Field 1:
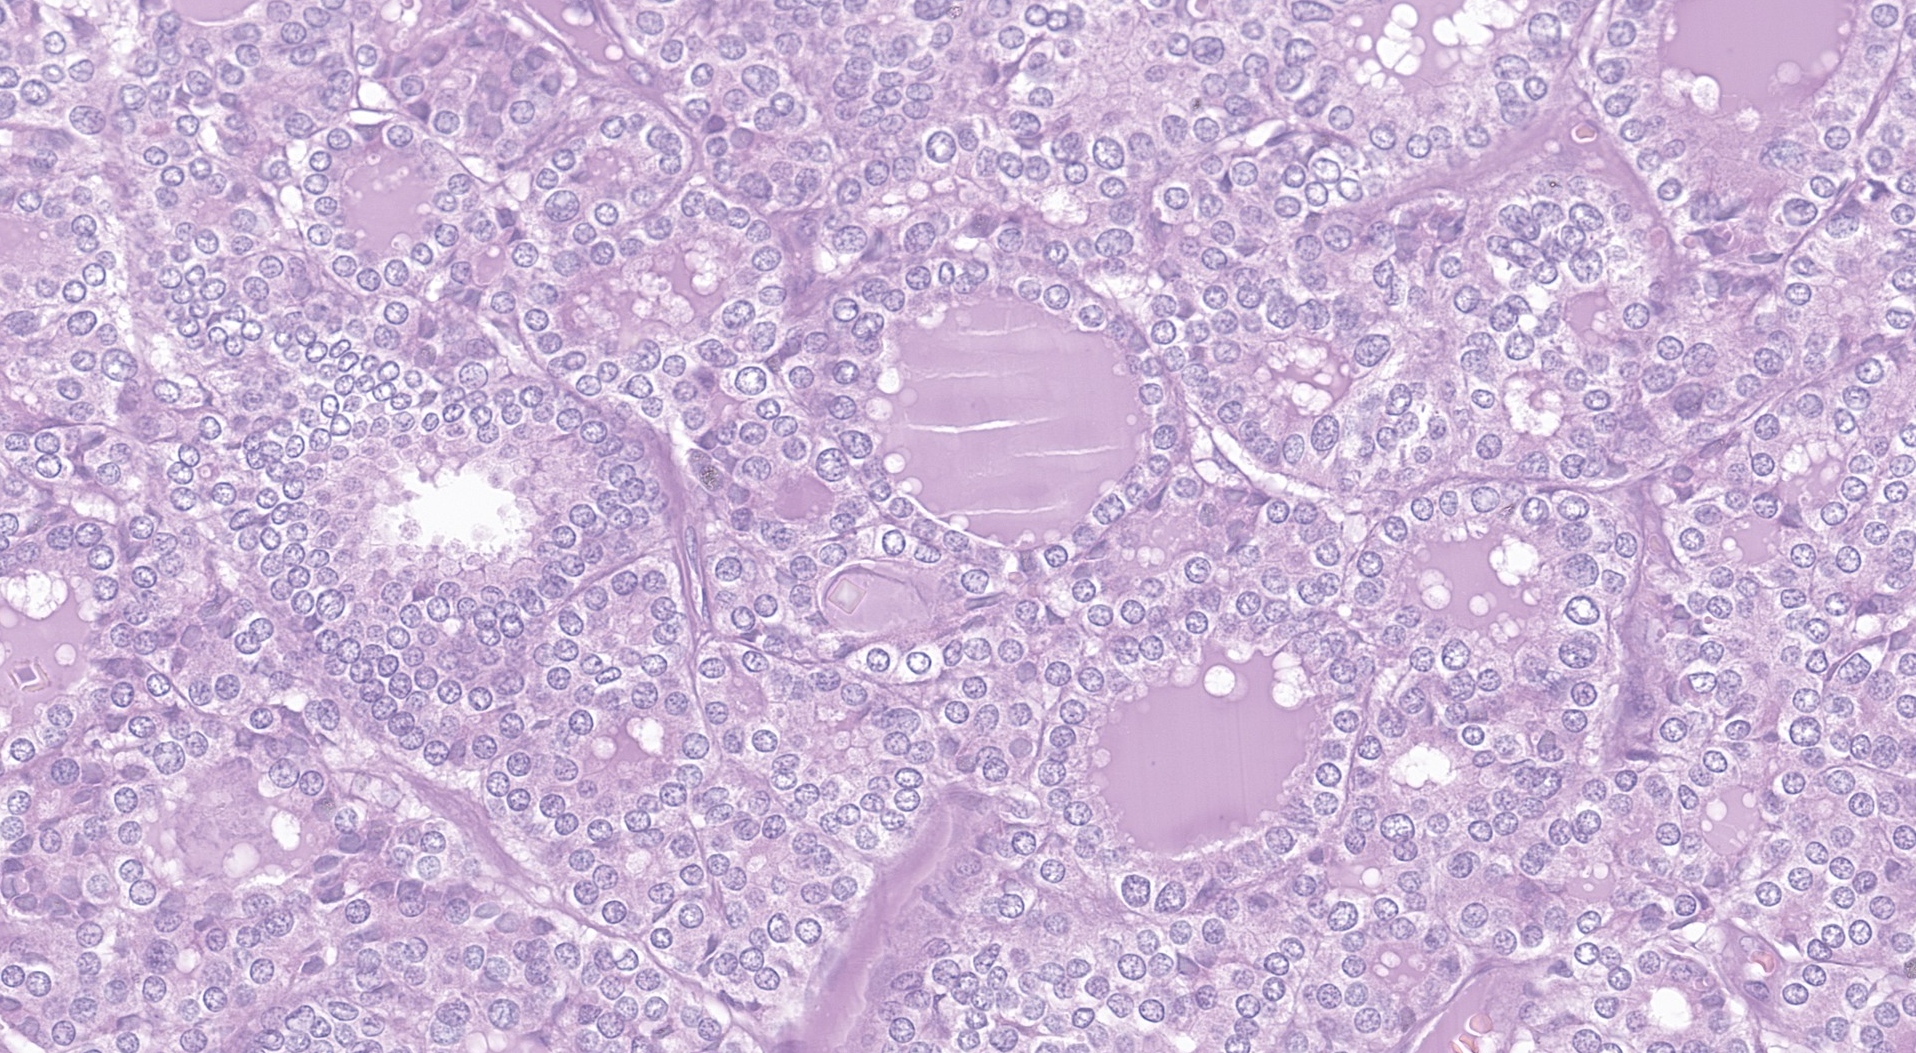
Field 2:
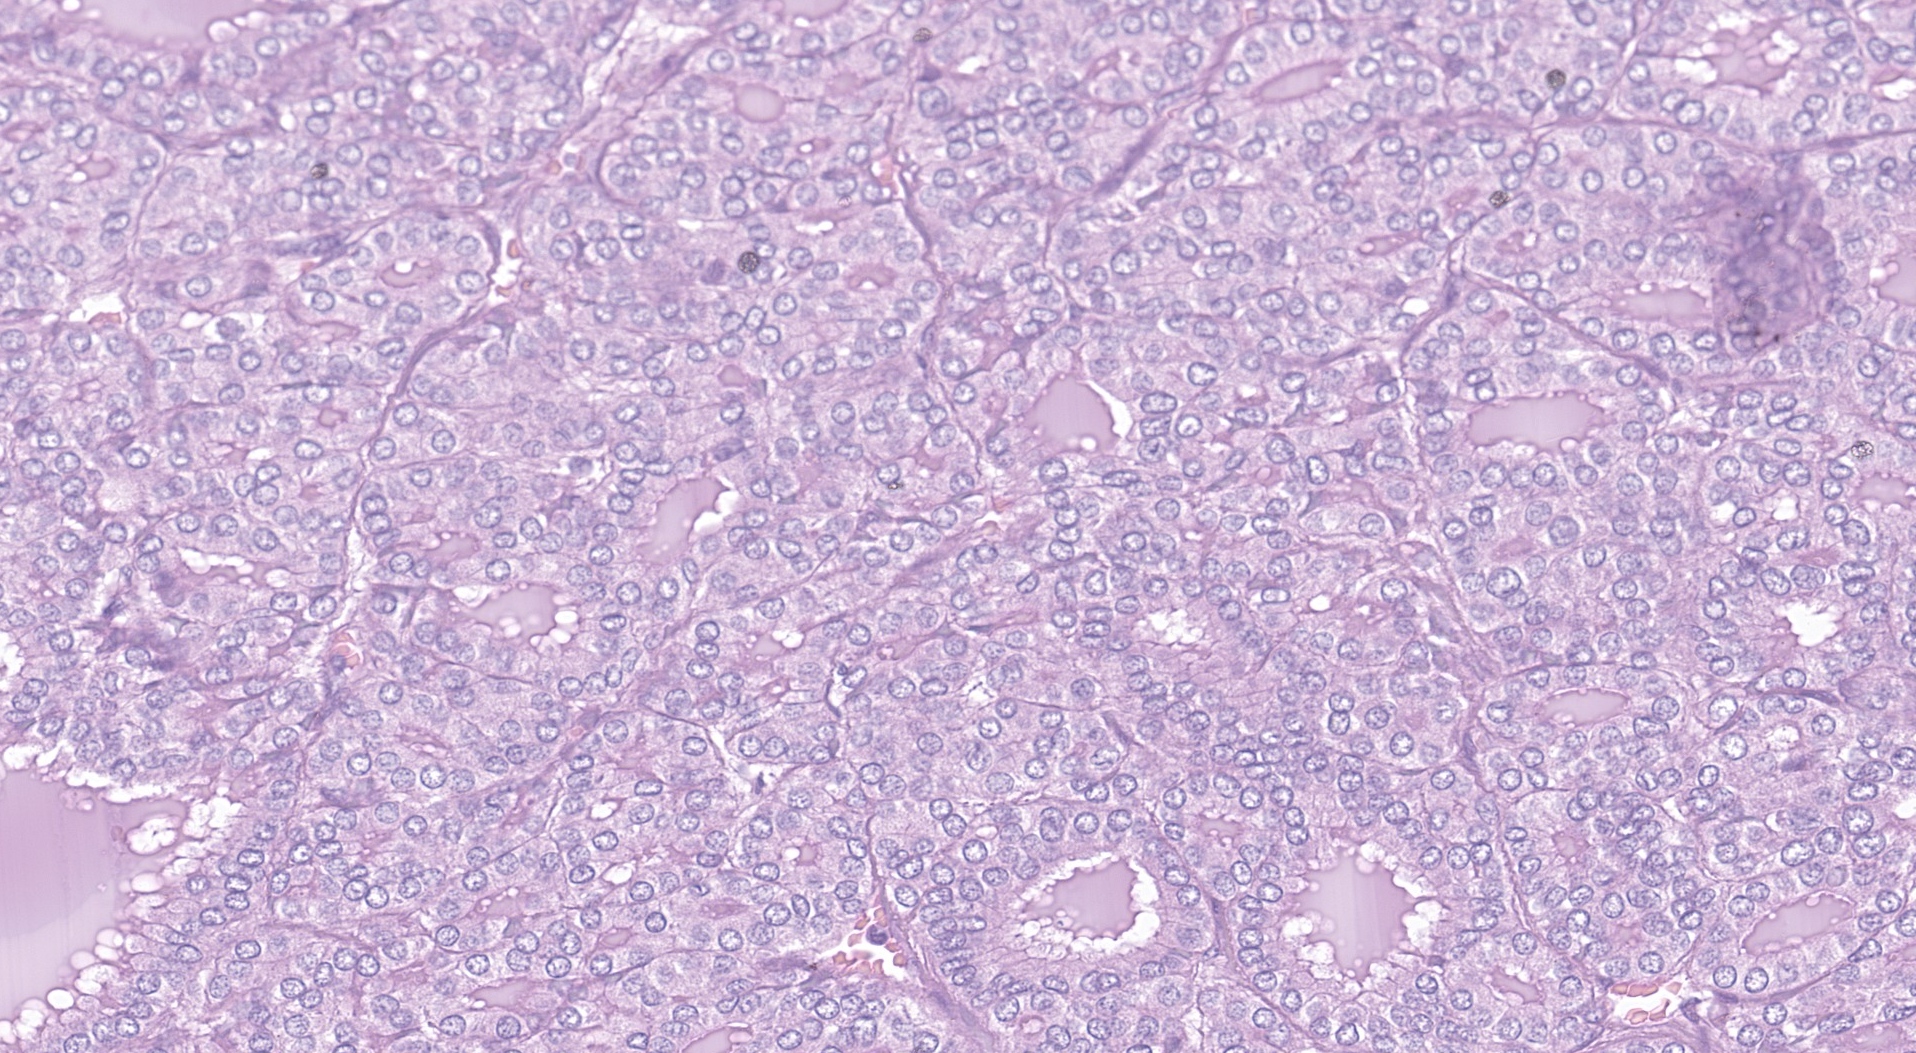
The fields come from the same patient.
Thyroid tissue, hematoxylin and eosin, high power.
Field 1: features of papillary thyroid carcinoma (PTC).
Field 2: features of papillary thyroid carcinoma (PTC).